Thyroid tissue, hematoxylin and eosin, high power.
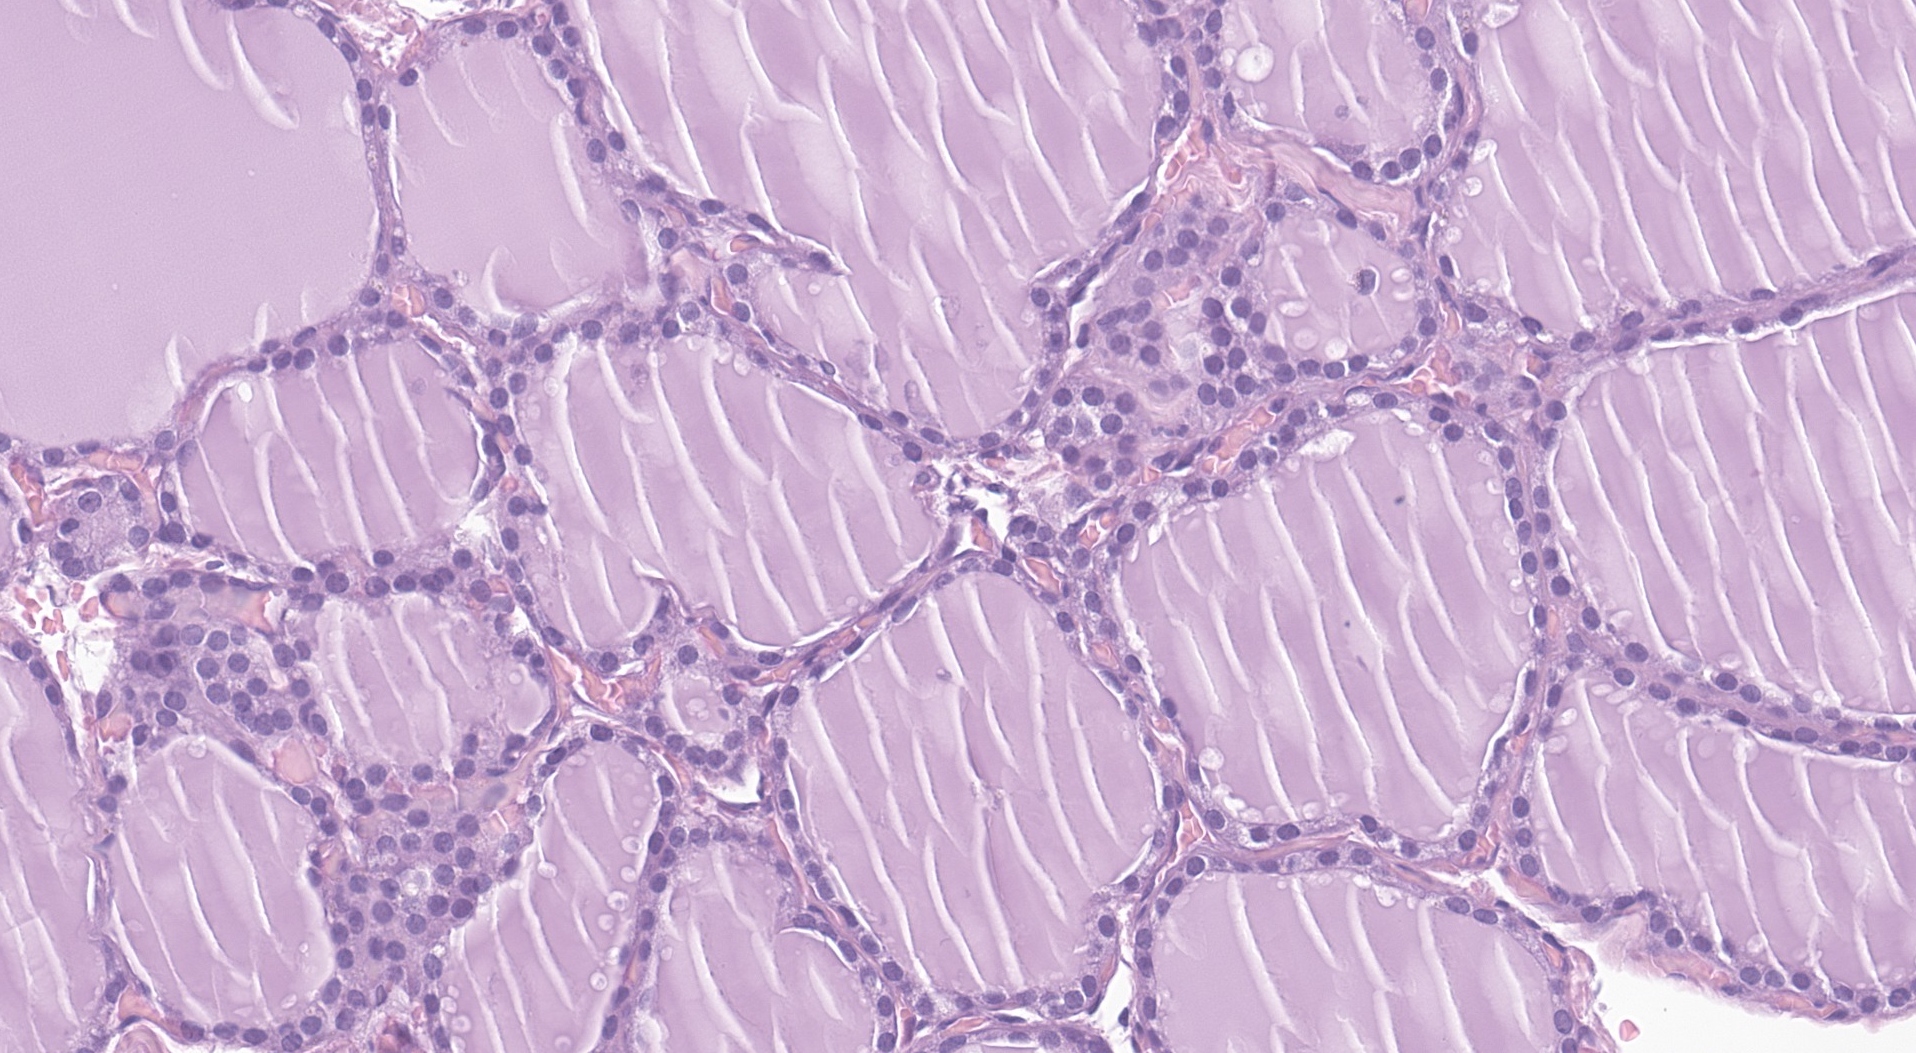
Features of papillary thyroid carcinoma are not seen.